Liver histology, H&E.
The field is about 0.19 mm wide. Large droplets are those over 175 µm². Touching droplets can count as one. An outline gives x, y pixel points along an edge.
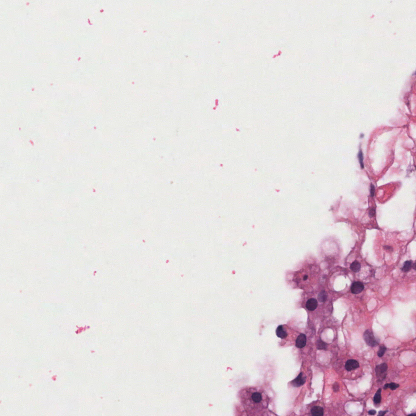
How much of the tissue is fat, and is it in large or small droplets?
About 1.8%.
Only small droplets, 4 in all.